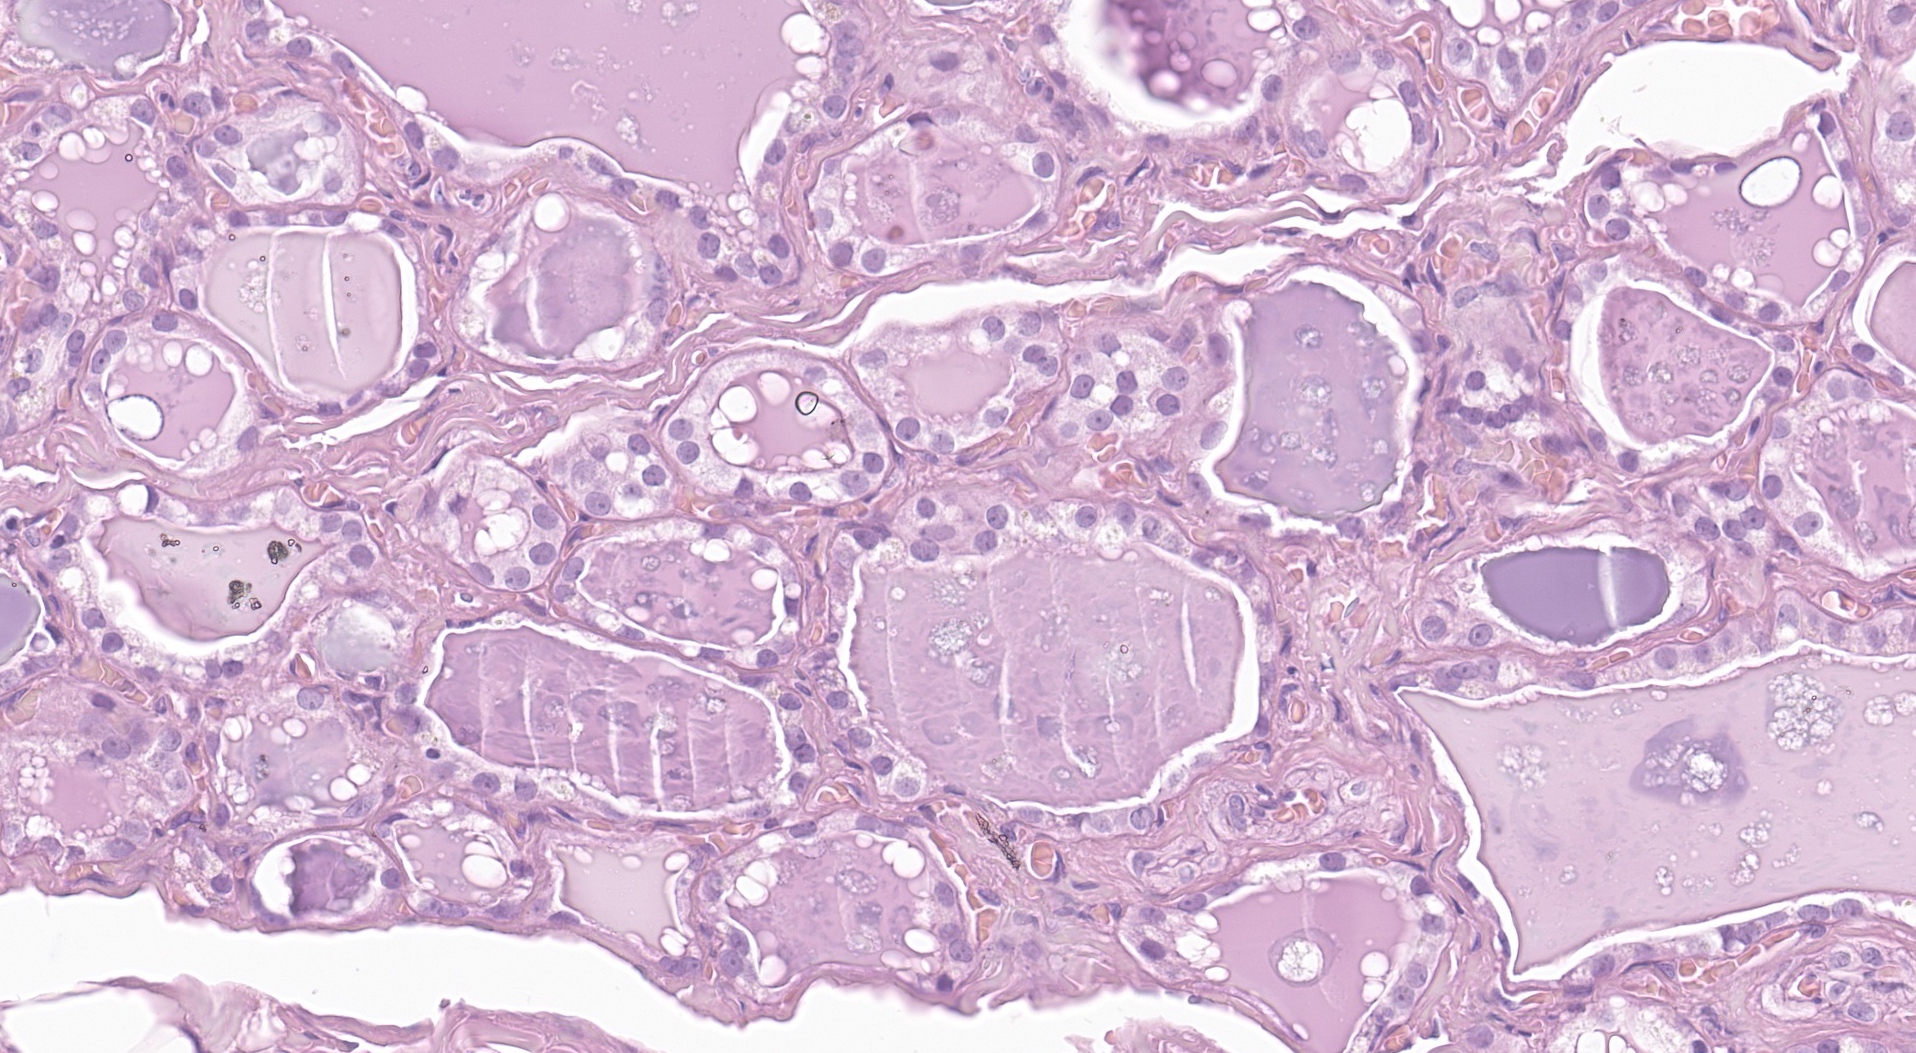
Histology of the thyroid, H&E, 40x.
This thyroid tissue does not look like papillary carcinoma.